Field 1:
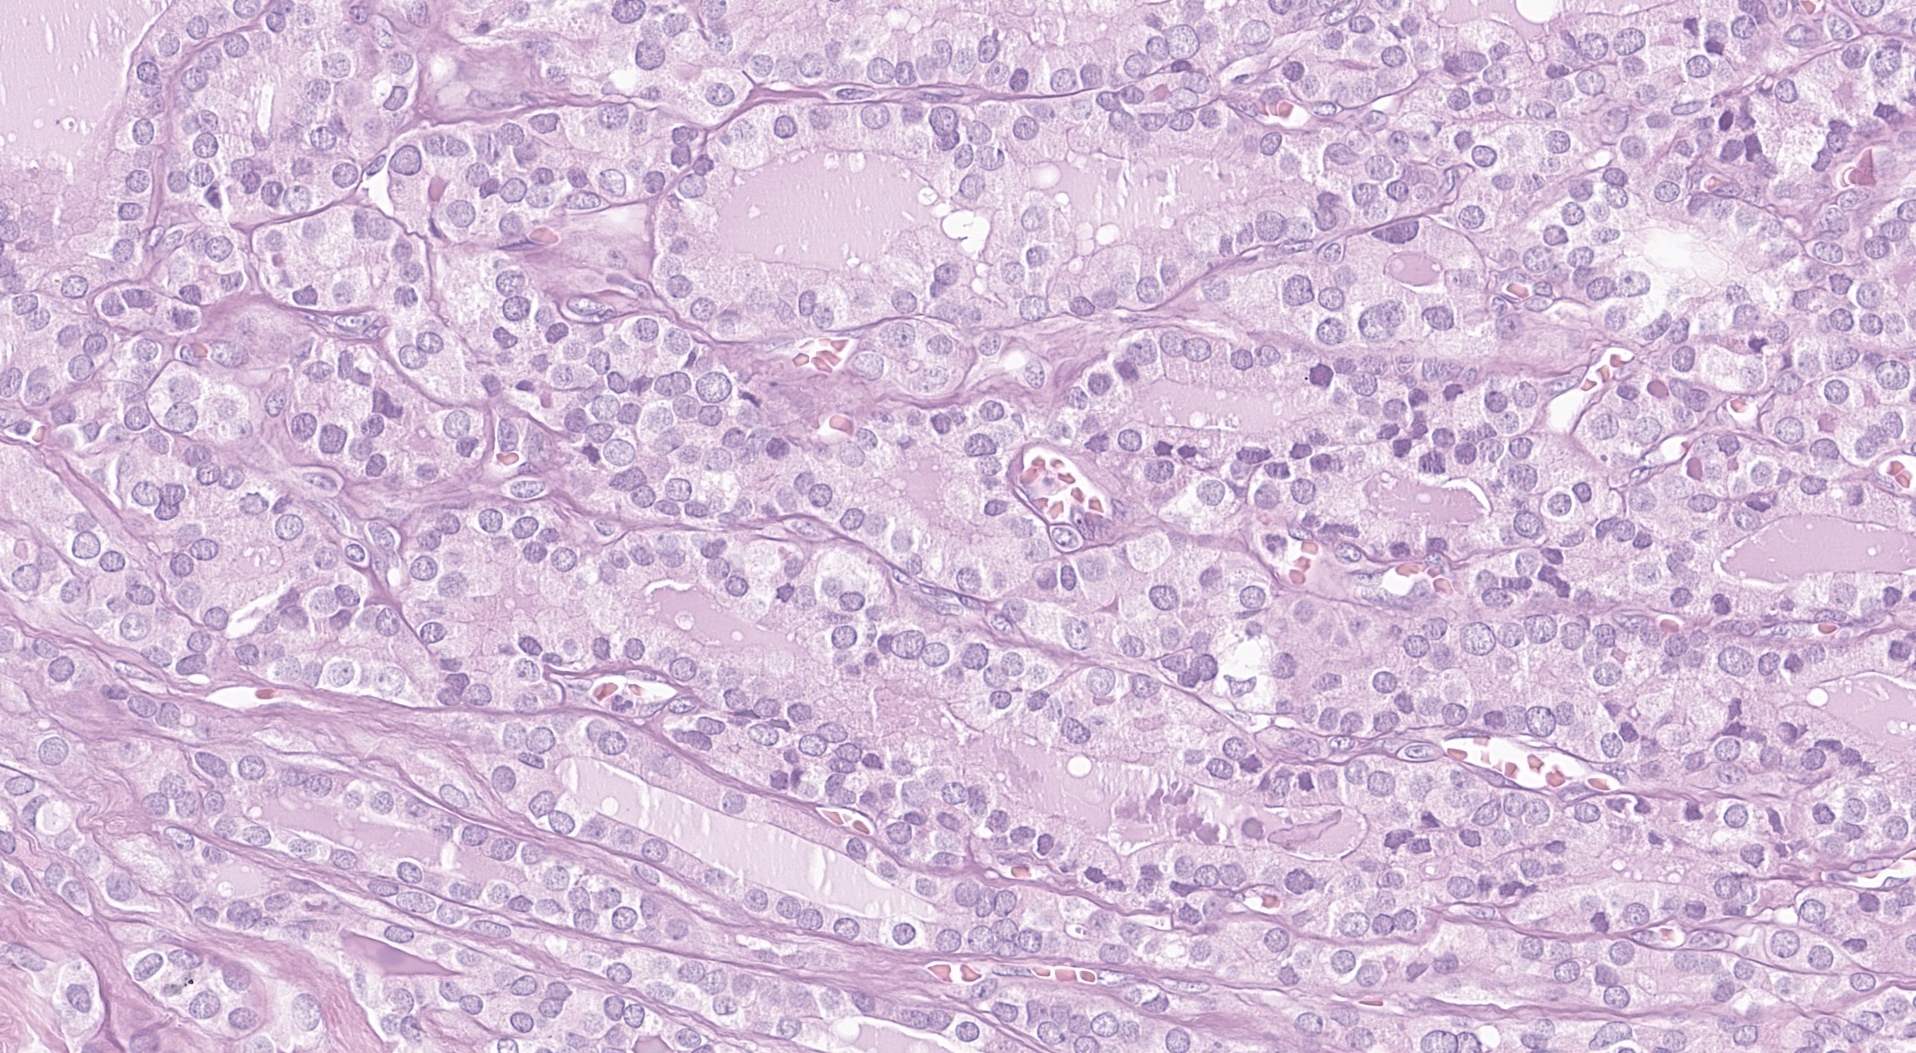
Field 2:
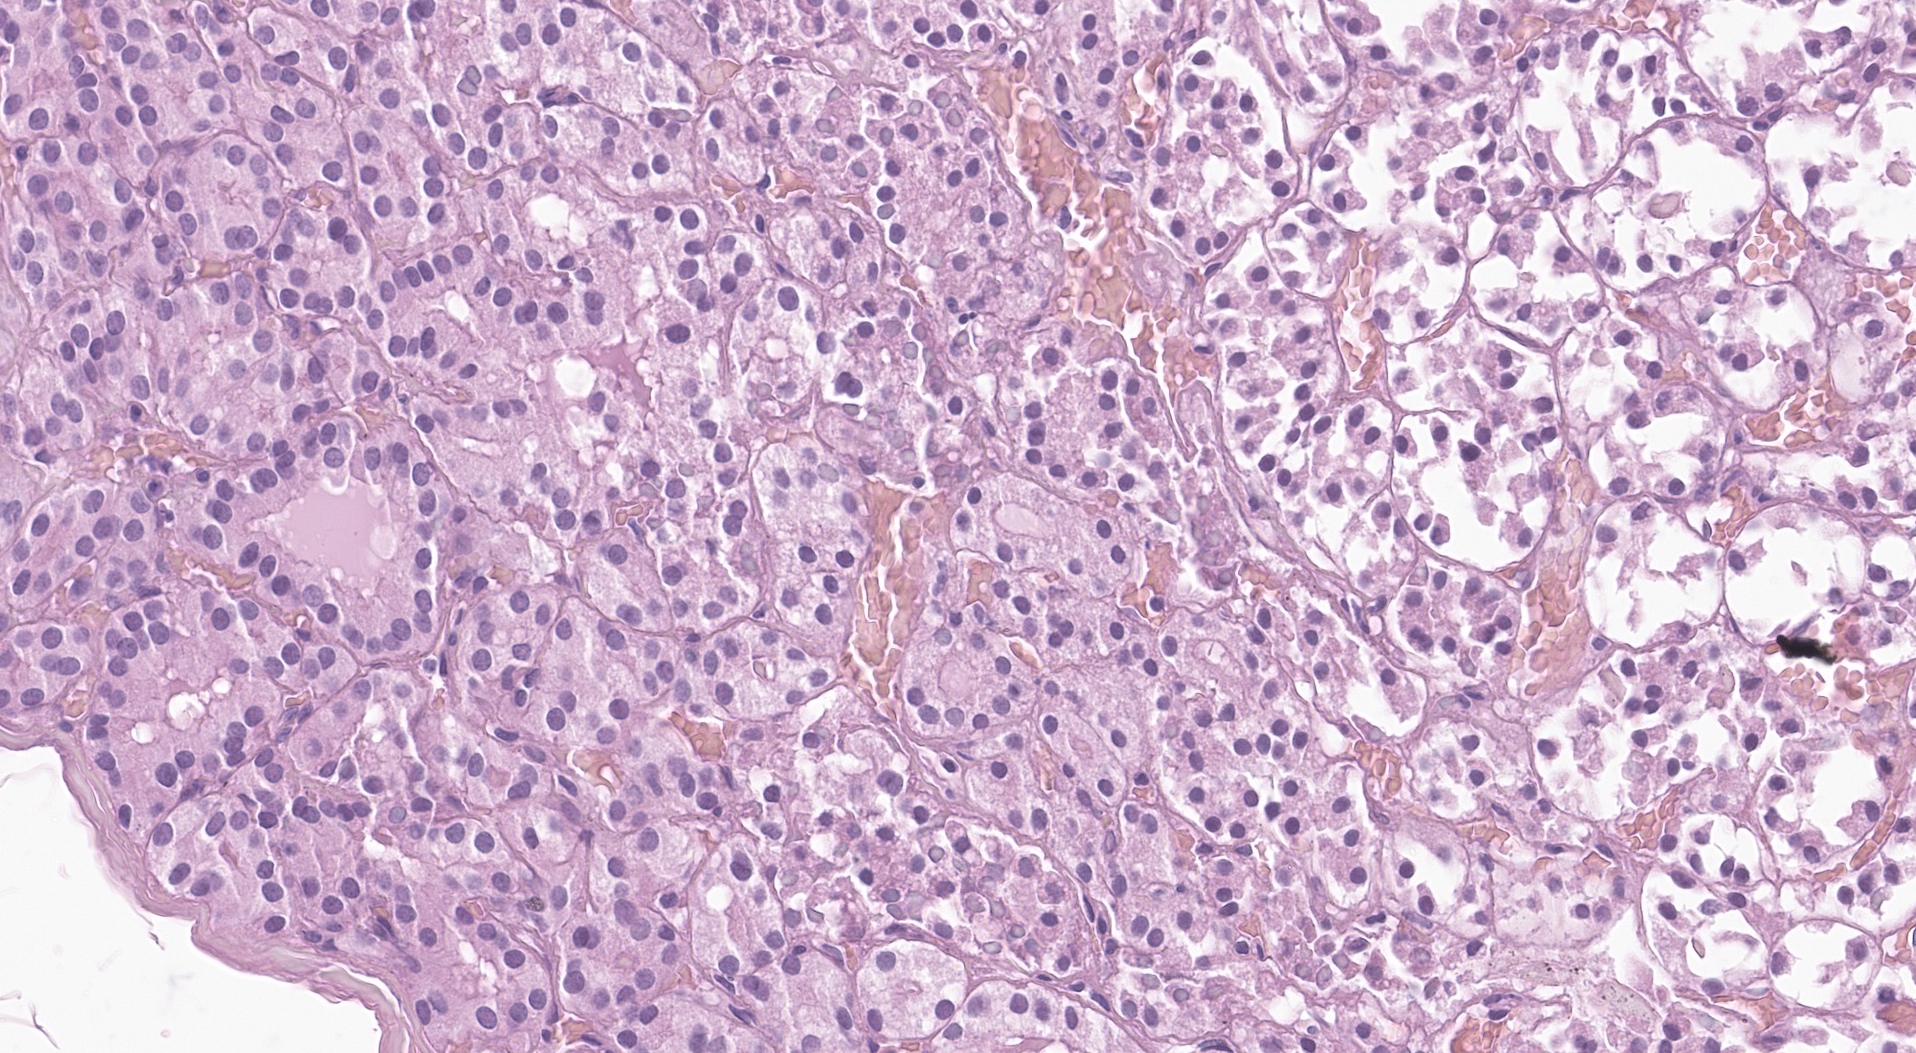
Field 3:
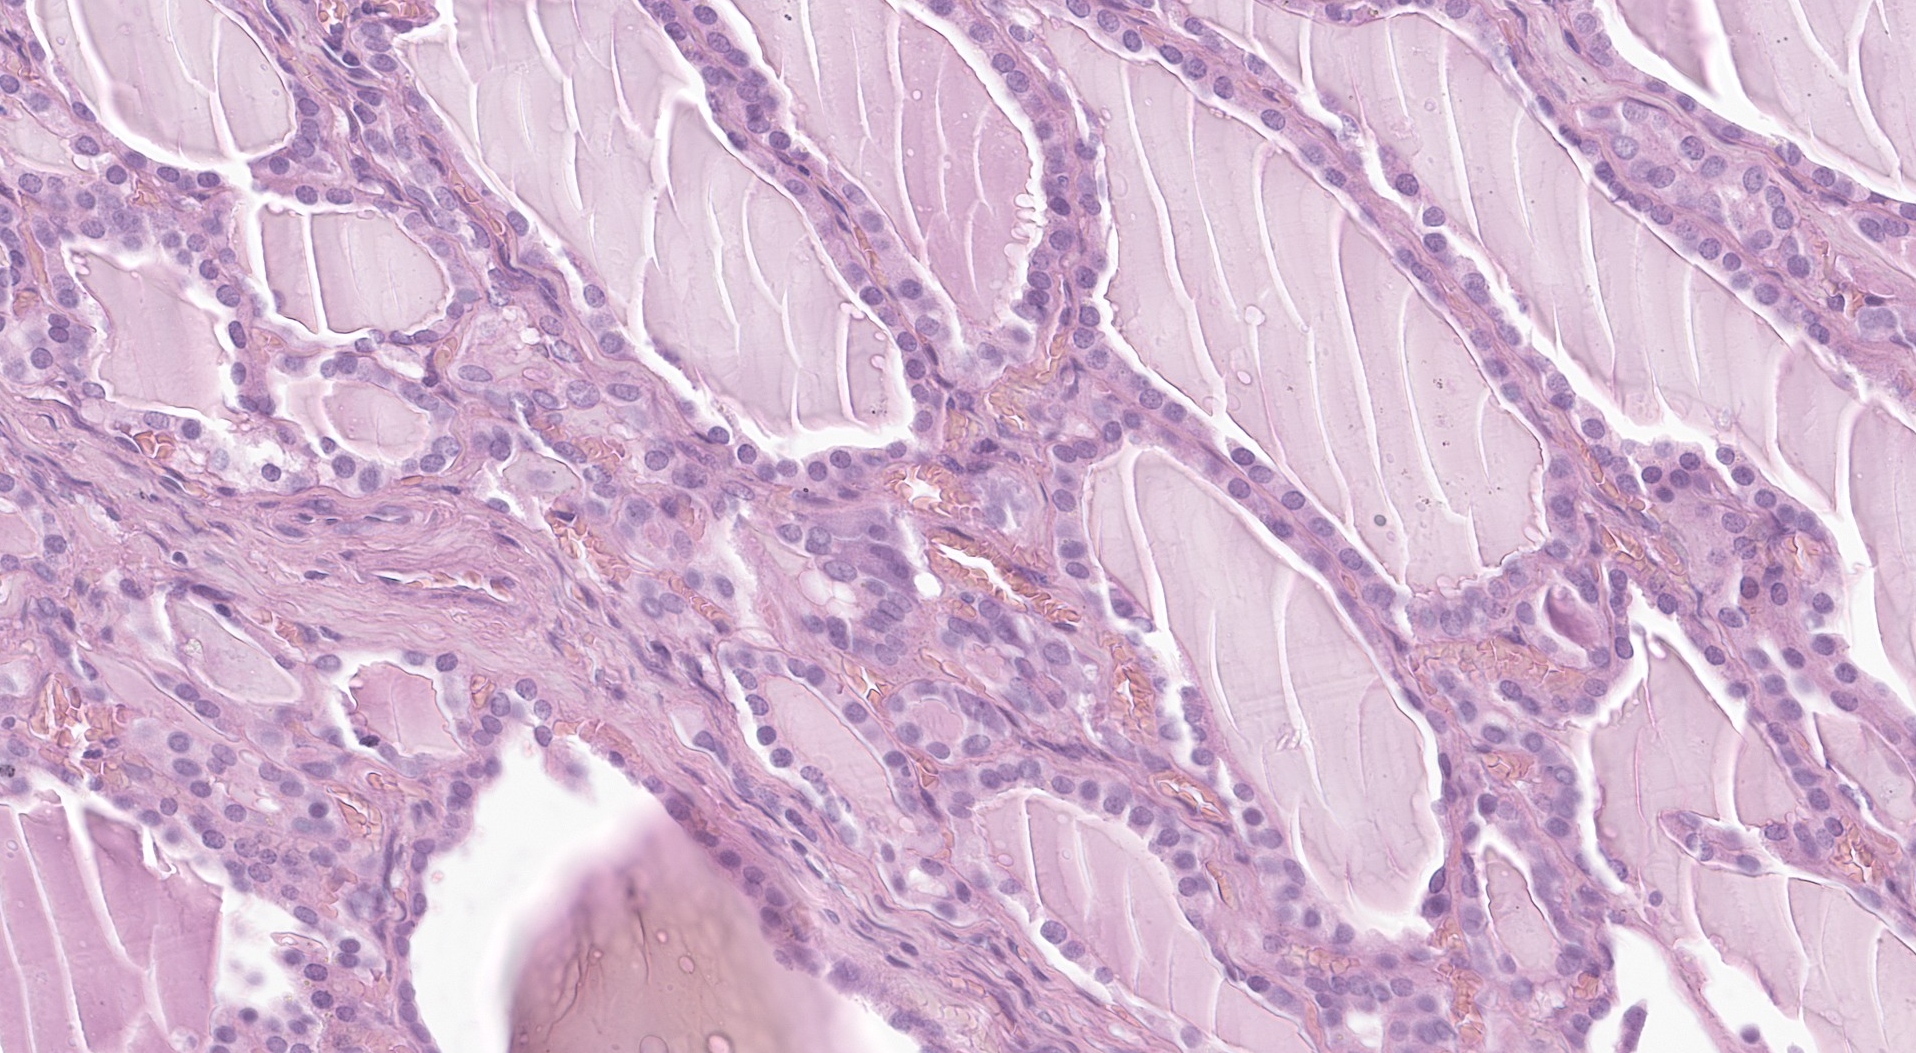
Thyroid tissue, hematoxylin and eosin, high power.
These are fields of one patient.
Field 1: features of papillary thyroid carcinoma (PTC).
Field 2: thyroid tissue without features of papillary carcinoma.
Field 3: thyroid tissue without features of papillary carcinoma.